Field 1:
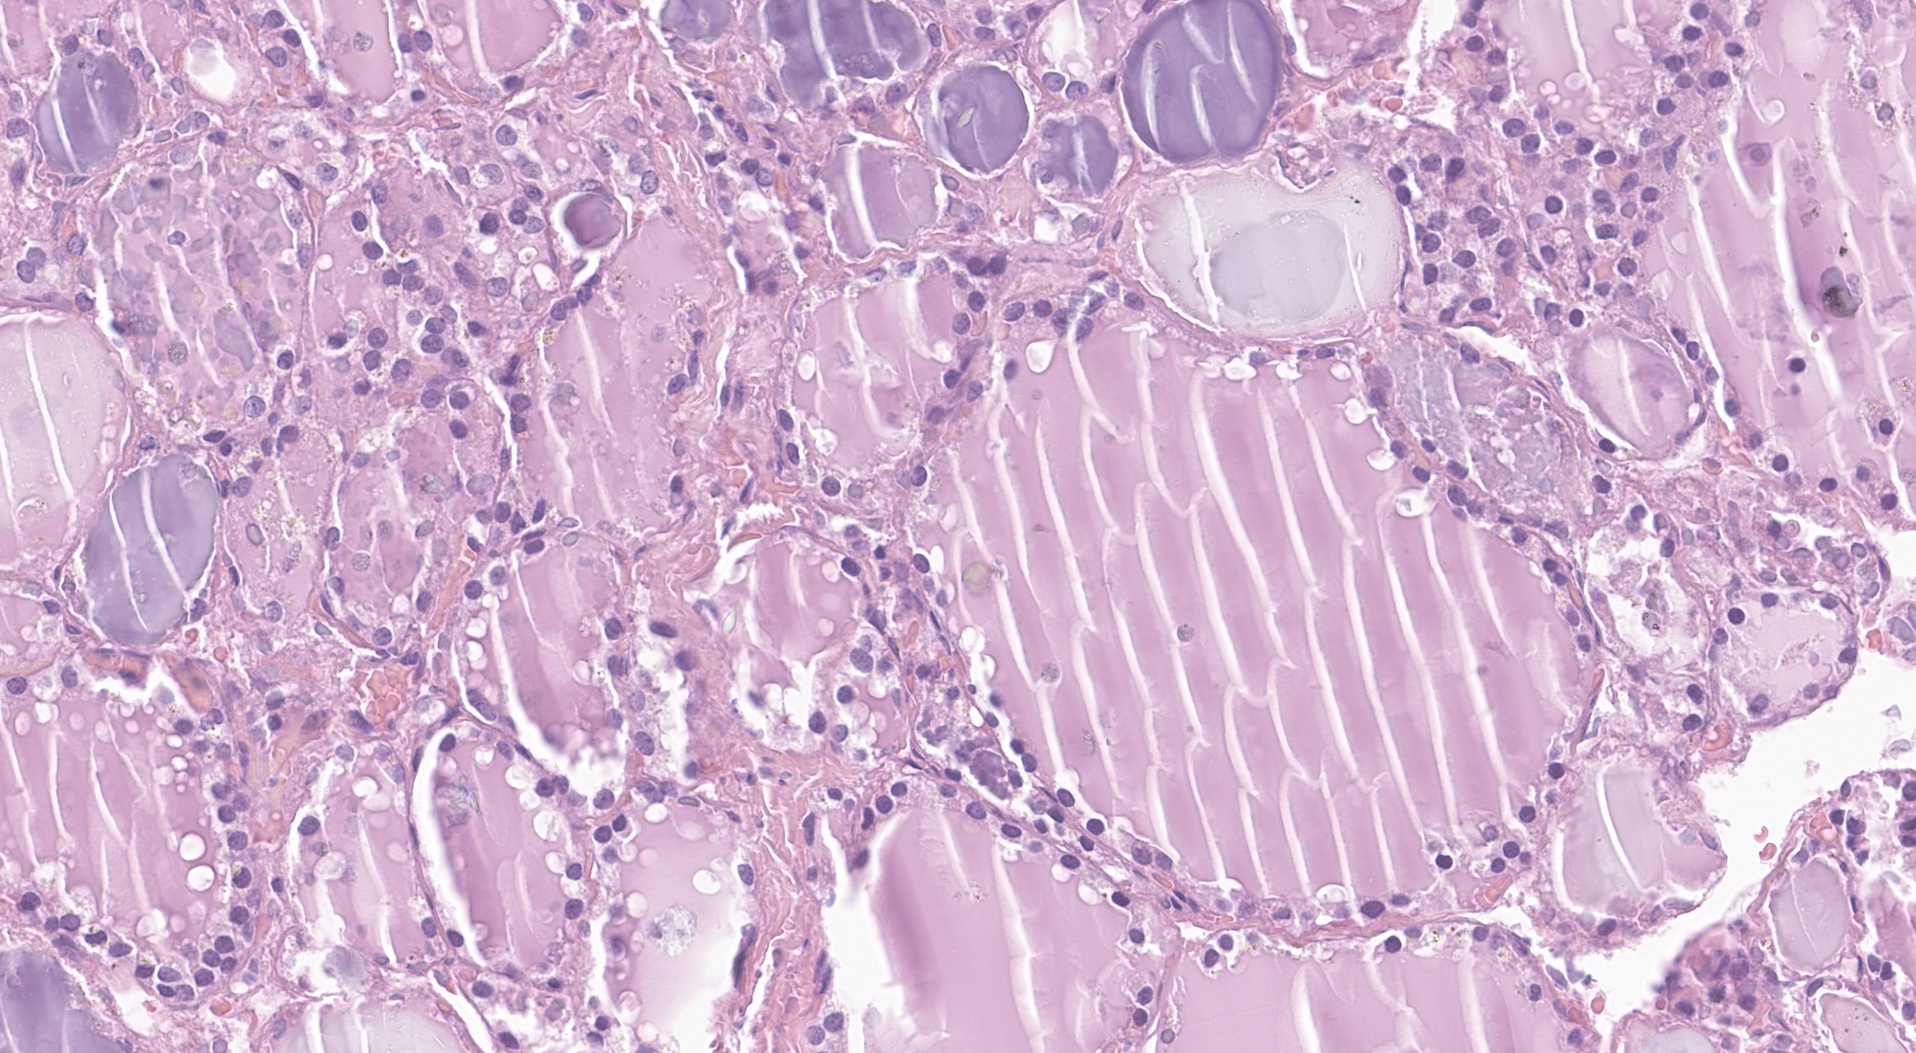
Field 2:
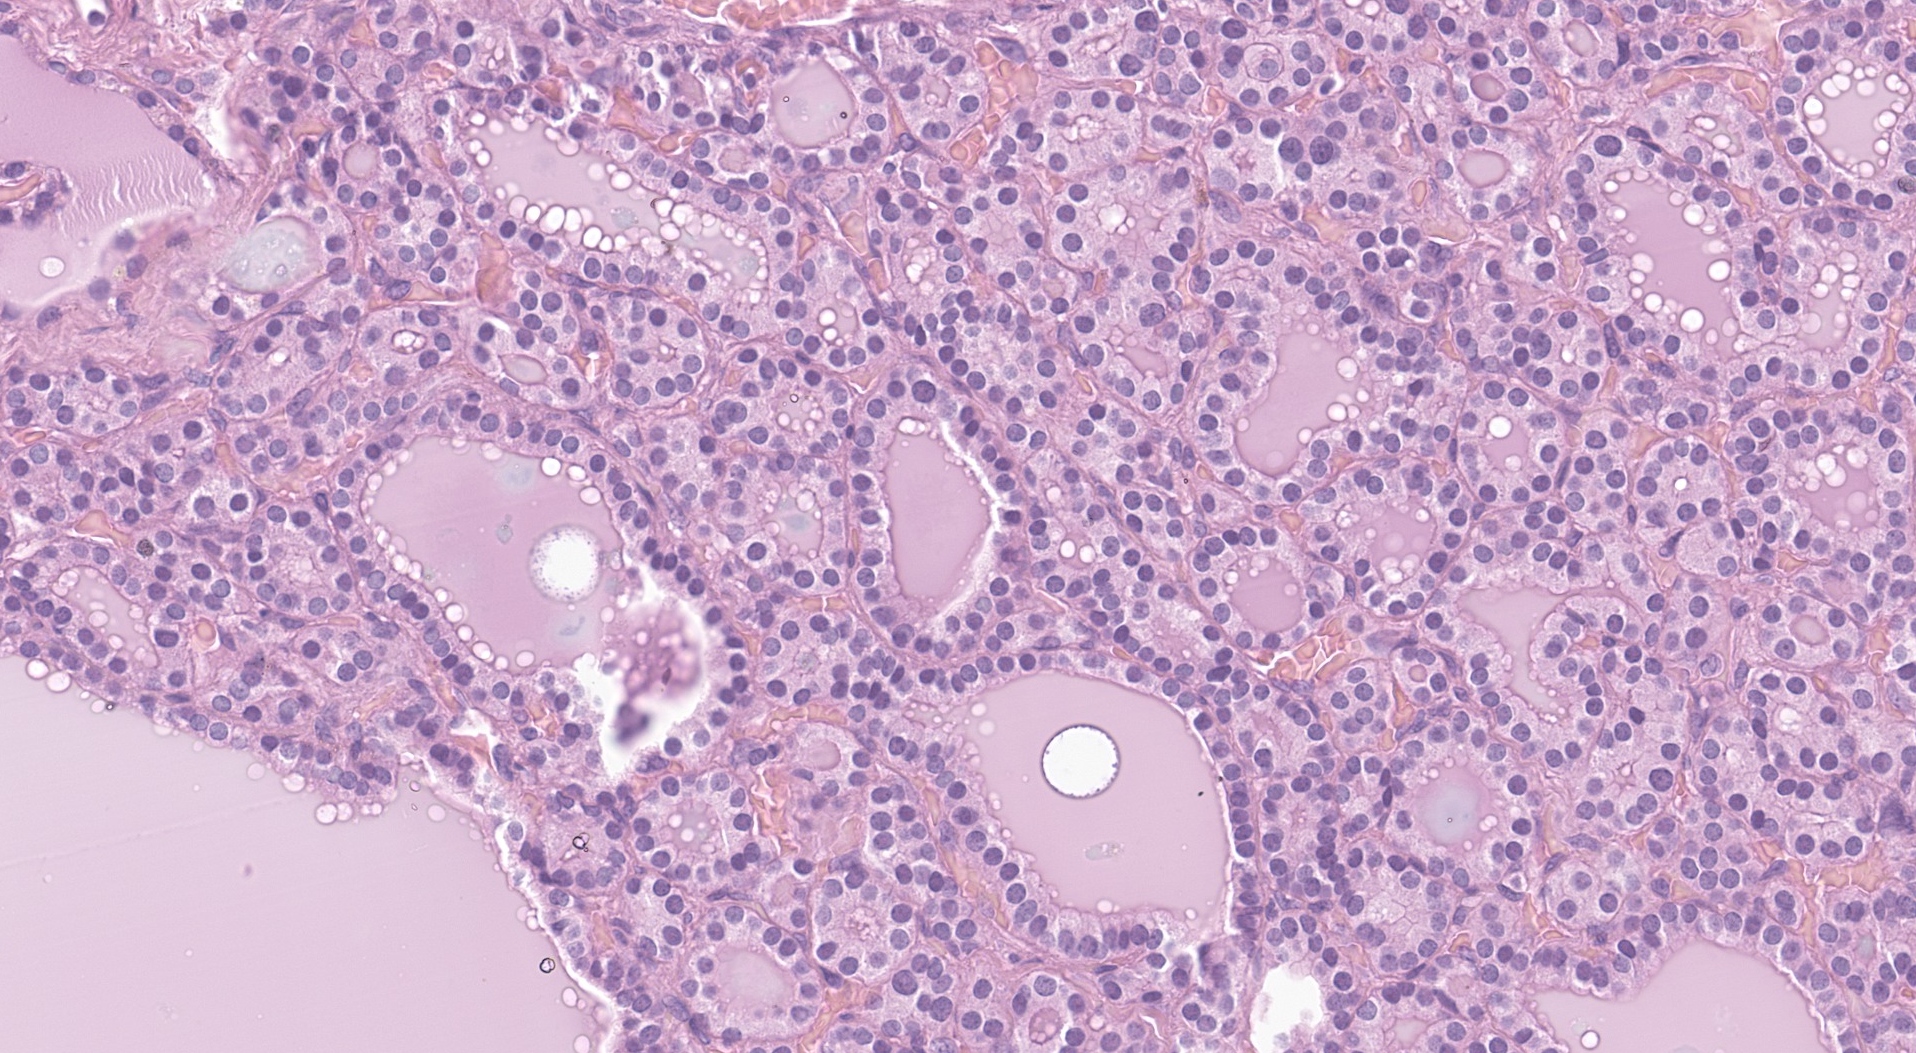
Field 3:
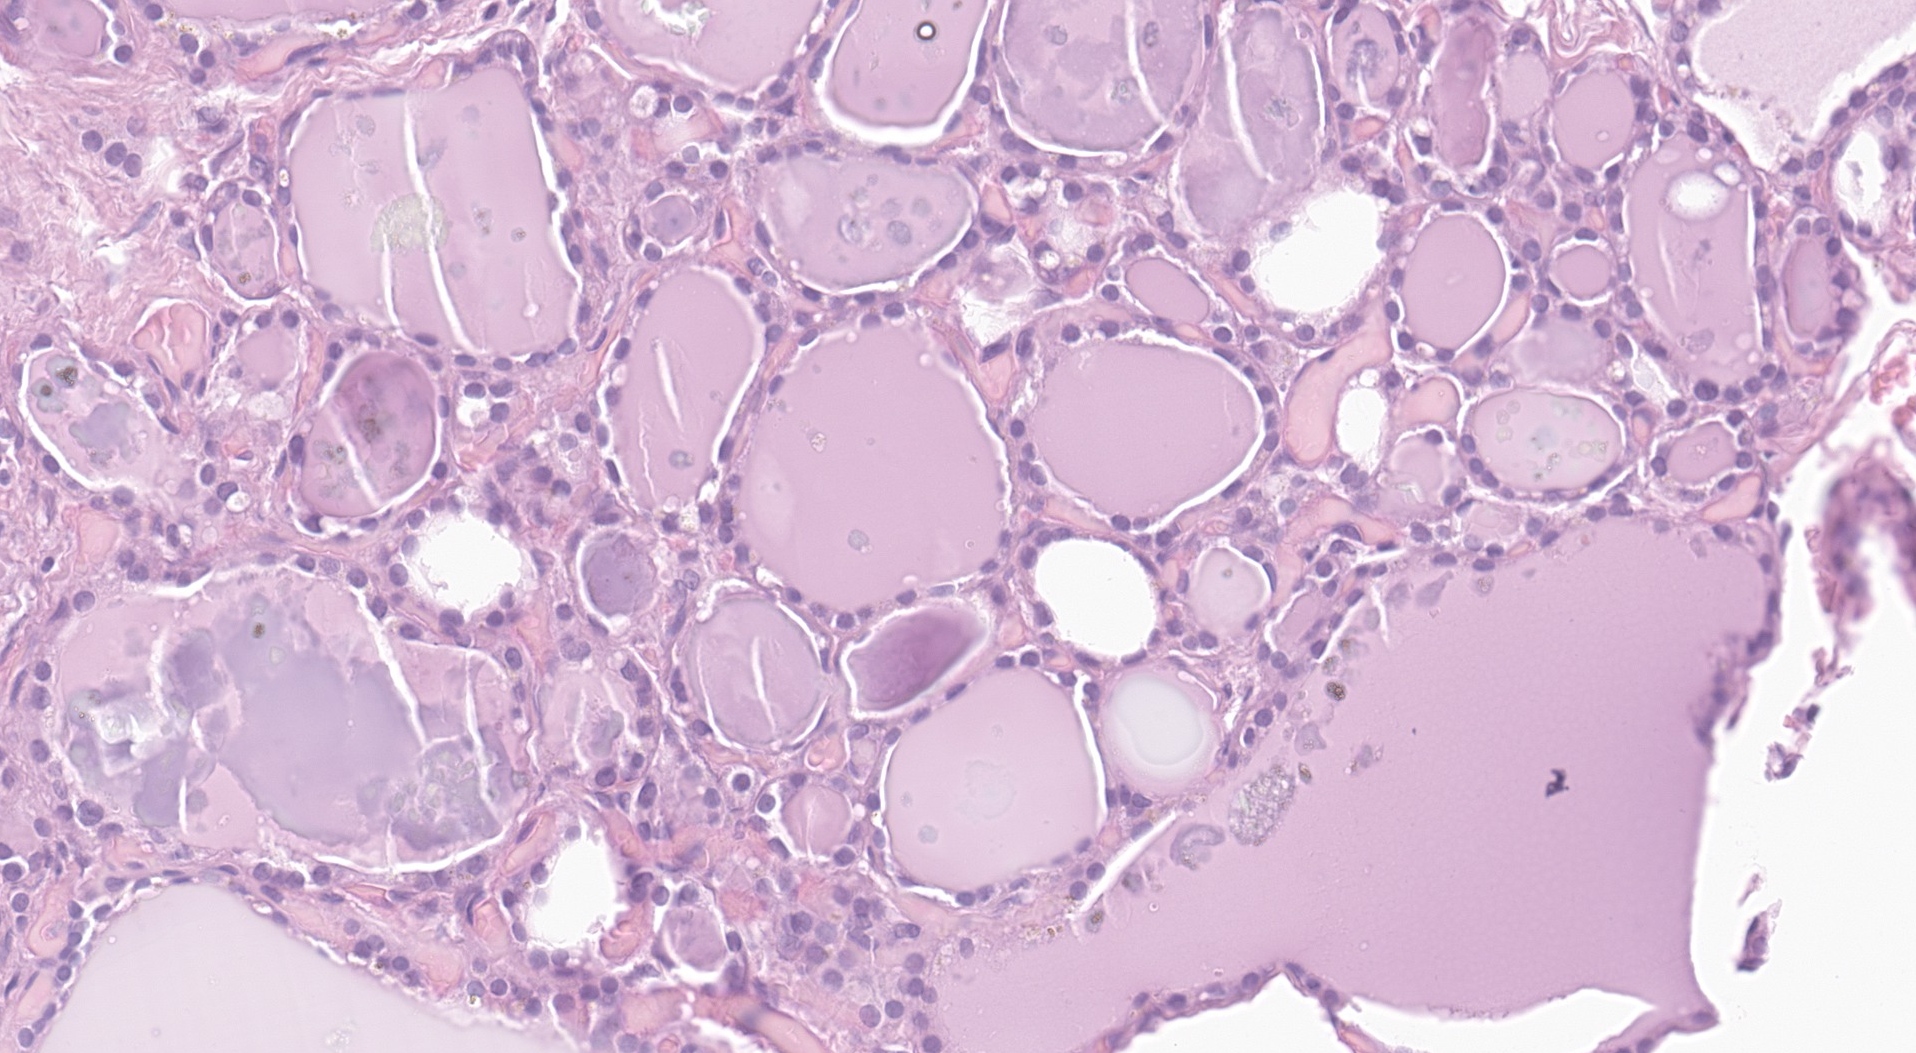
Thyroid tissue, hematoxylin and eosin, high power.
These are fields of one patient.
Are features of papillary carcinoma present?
No. There are no features of papillary thyroid carcinoma.